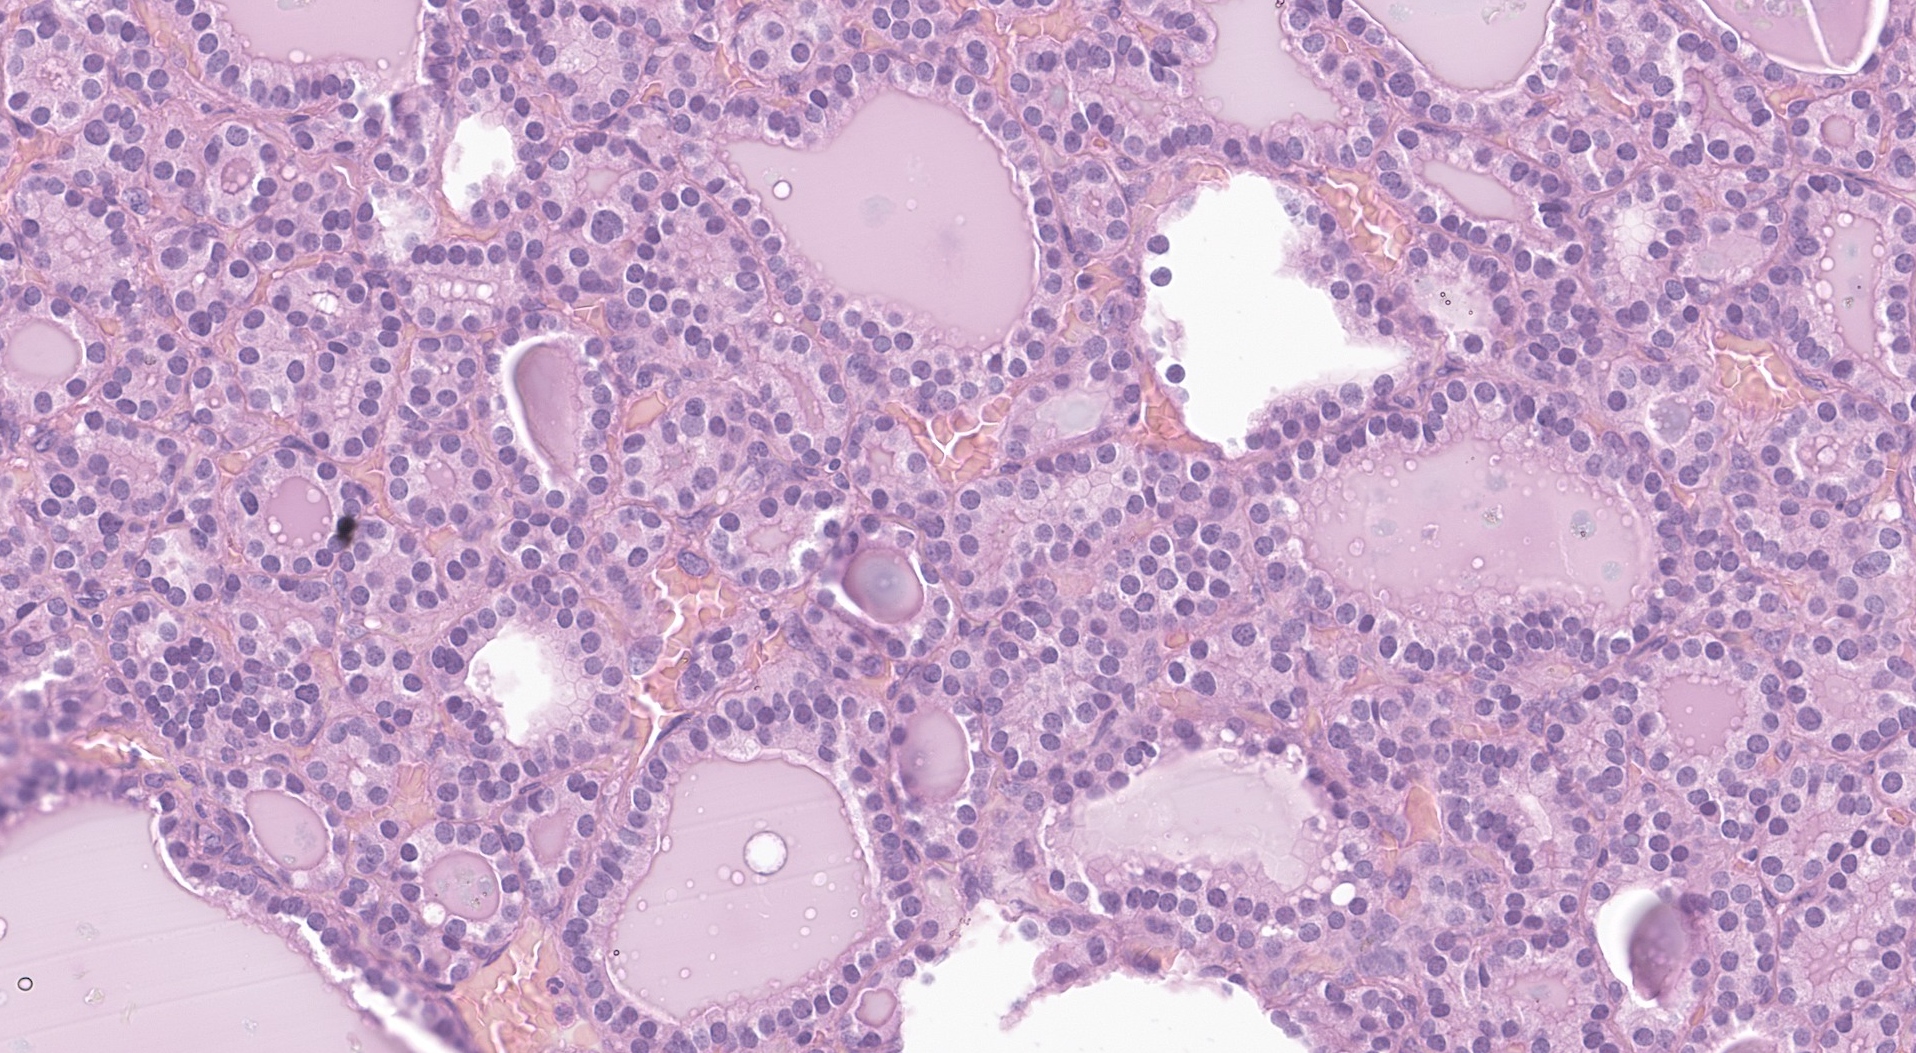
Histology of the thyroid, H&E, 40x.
There are no features of papillary thyroid carcinoma.